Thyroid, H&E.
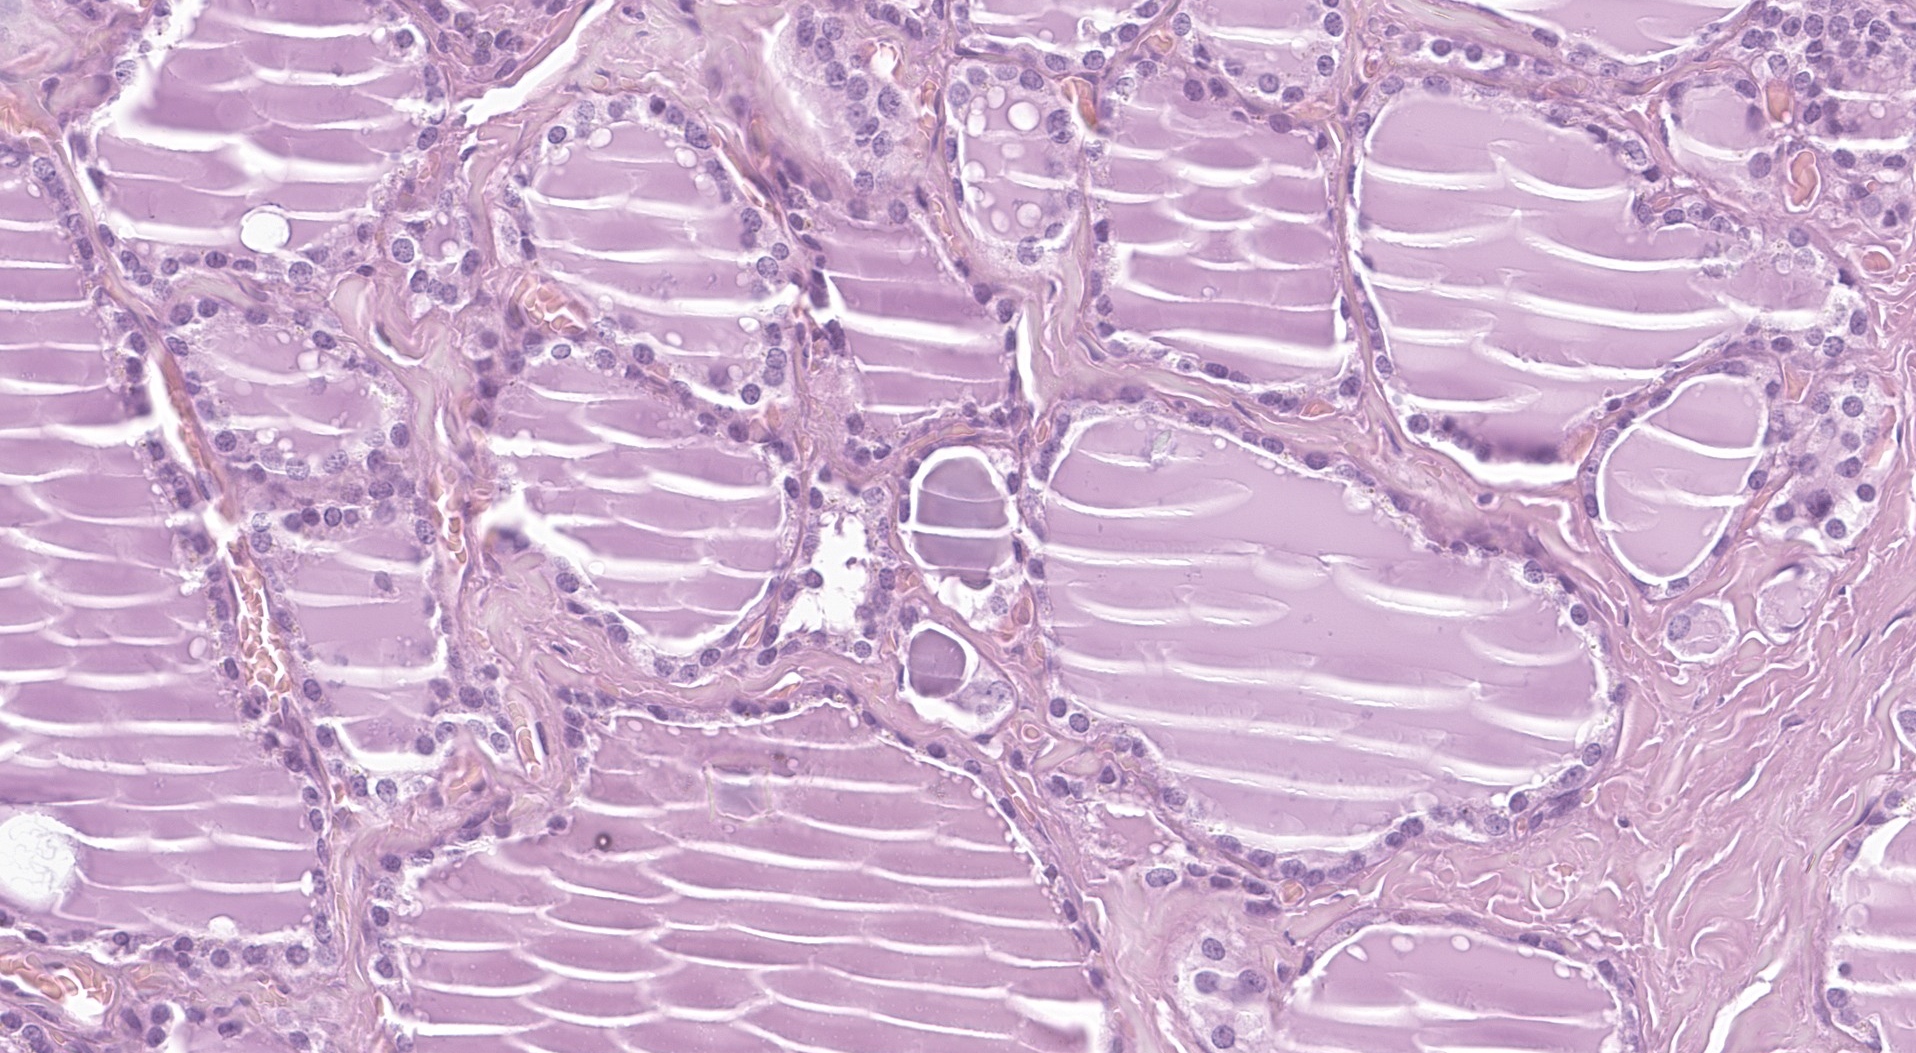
This thyroid tissue does not look like papillary carcinoma.